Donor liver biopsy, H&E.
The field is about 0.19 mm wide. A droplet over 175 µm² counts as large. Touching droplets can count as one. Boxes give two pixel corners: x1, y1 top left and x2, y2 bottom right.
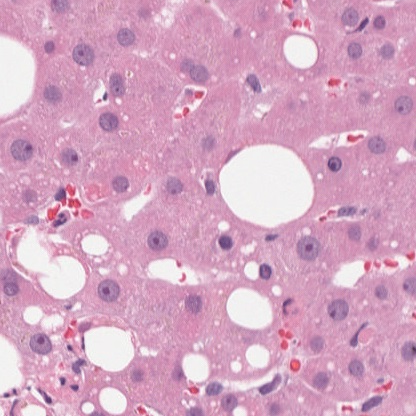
Fat droplets take up about 12% of the tissue in this field, mostly large droplets by area: 7 large droplets (about 9% of the tissue) and about 40 small droplets.
The large droplets:
x1=0 y1=37 x2=35 y2=117
x1=0 y1=337 x2=19 y2=395
x1=16 y1=235 x2=87 y2=298
x1=81 y1=327 x2=132 y2=371
x1=219 y1=145 x2=312 y2=227
x1=228 y1=287 x2=272 y2=330
x1=284 y1=36 x2=319 y2=67